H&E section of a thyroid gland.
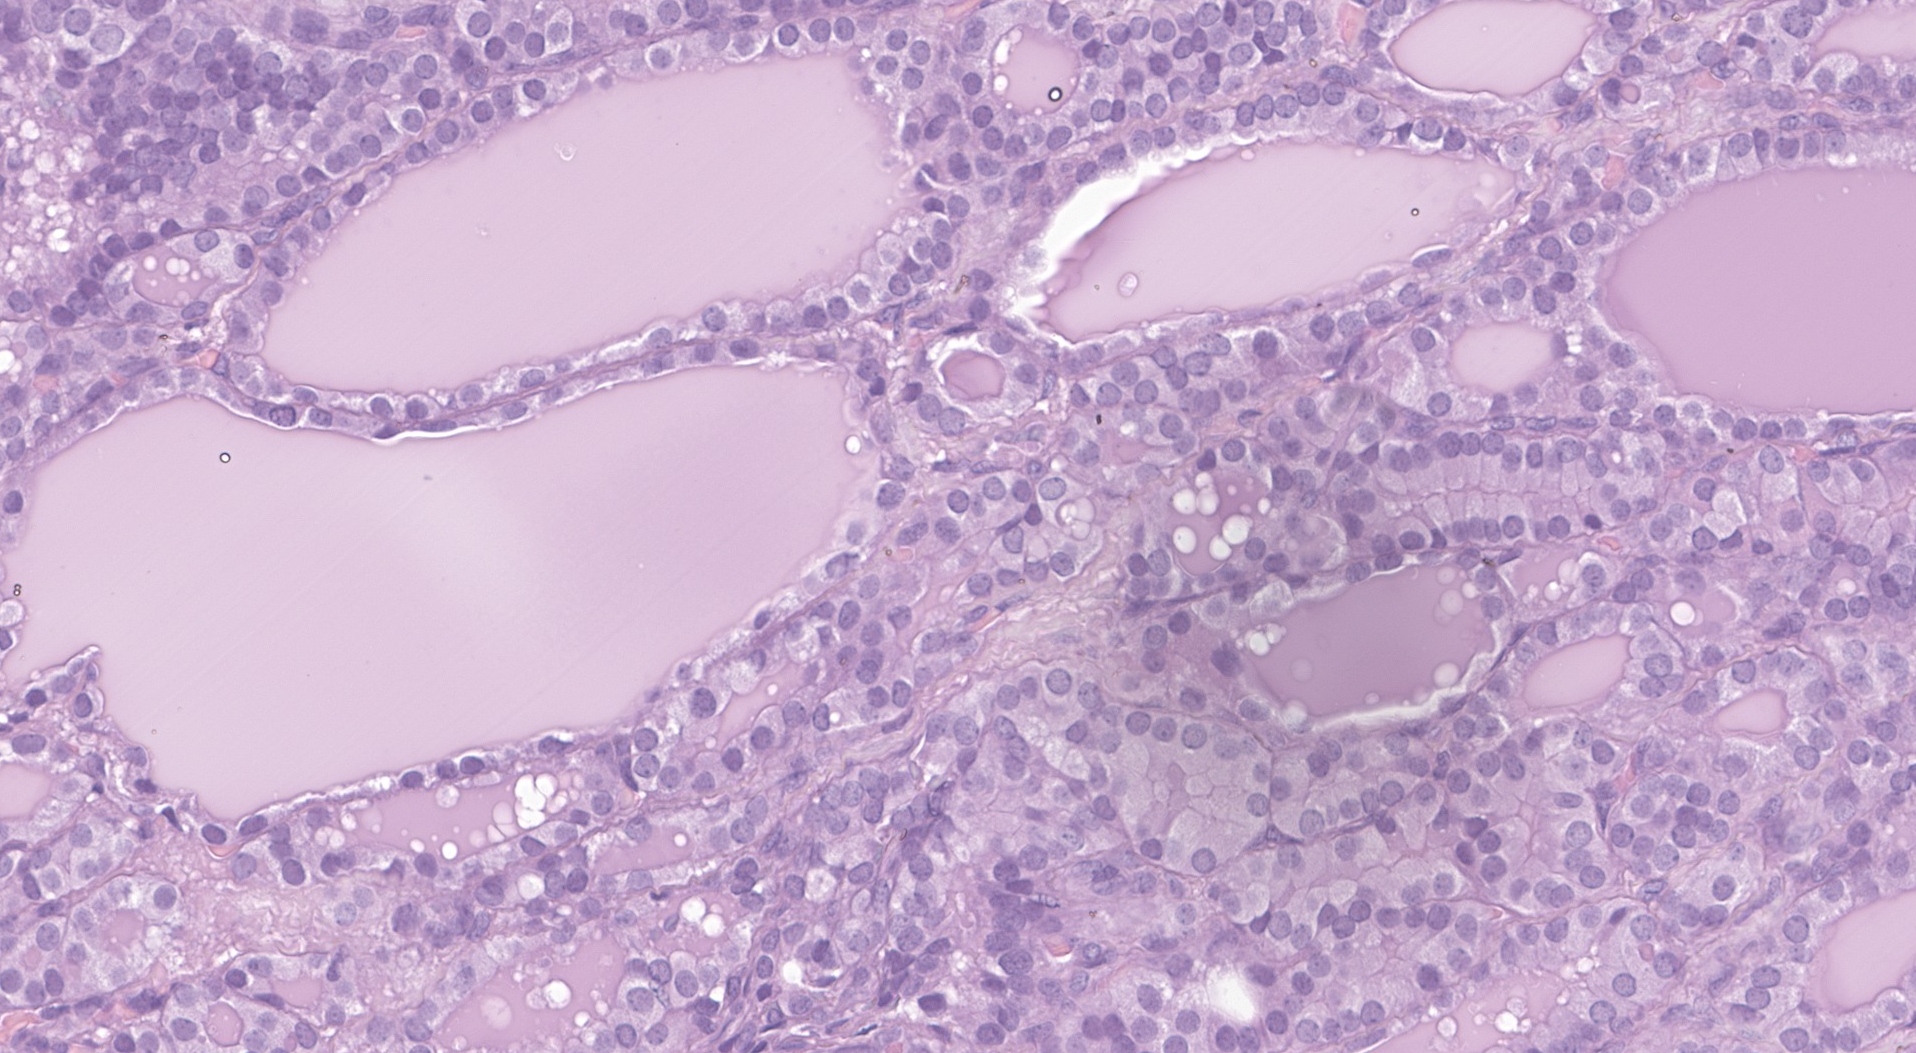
Impression: thyroid tissue without features of papillary carcinoma.